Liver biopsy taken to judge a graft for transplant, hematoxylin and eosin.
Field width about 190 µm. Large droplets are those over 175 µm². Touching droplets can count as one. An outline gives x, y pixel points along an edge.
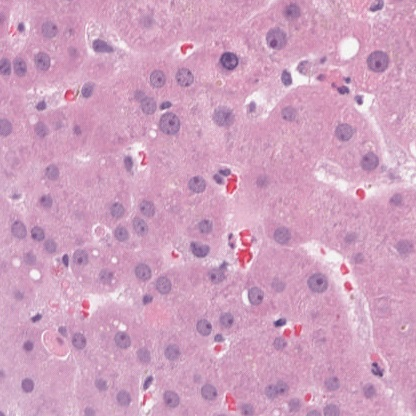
Fat droplets take up under 0.5% of the tissue in this field, only small droplets, about 15 in all.